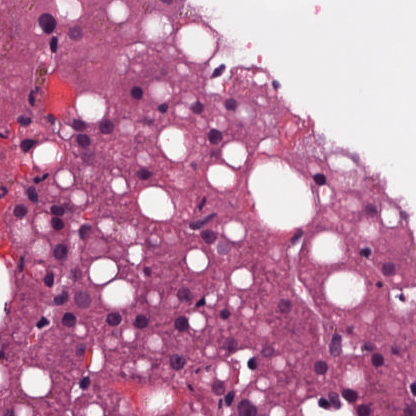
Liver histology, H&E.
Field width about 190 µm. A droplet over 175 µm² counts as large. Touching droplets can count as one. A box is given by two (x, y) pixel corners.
Steatosis: about 16% of the tissue area
Pattern: a mix of large and small droplets
Droplets: 5 large droplets (about 5% of the tissue) and about 60 small droplets
Large droplets:
(135, 186)-(171, 219)
(175, 24)-(216, 59)
(246, 157)-(310, 229)
(312, 232)-(344, 262)
(324, 274)-(364, 305)